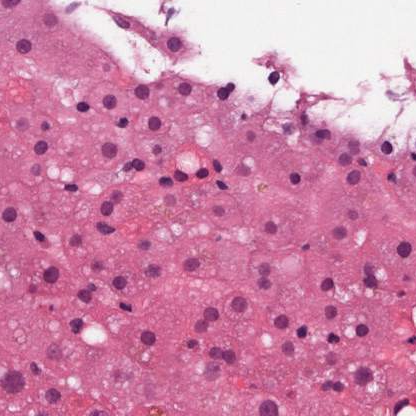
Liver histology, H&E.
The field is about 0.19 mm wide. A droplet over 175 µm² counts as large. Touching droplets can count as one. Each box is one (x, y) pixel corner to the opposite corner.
Steatosis: about 1.9% of the tissue area
Pattern: only small droplets
Droplets: about 40 small droplets